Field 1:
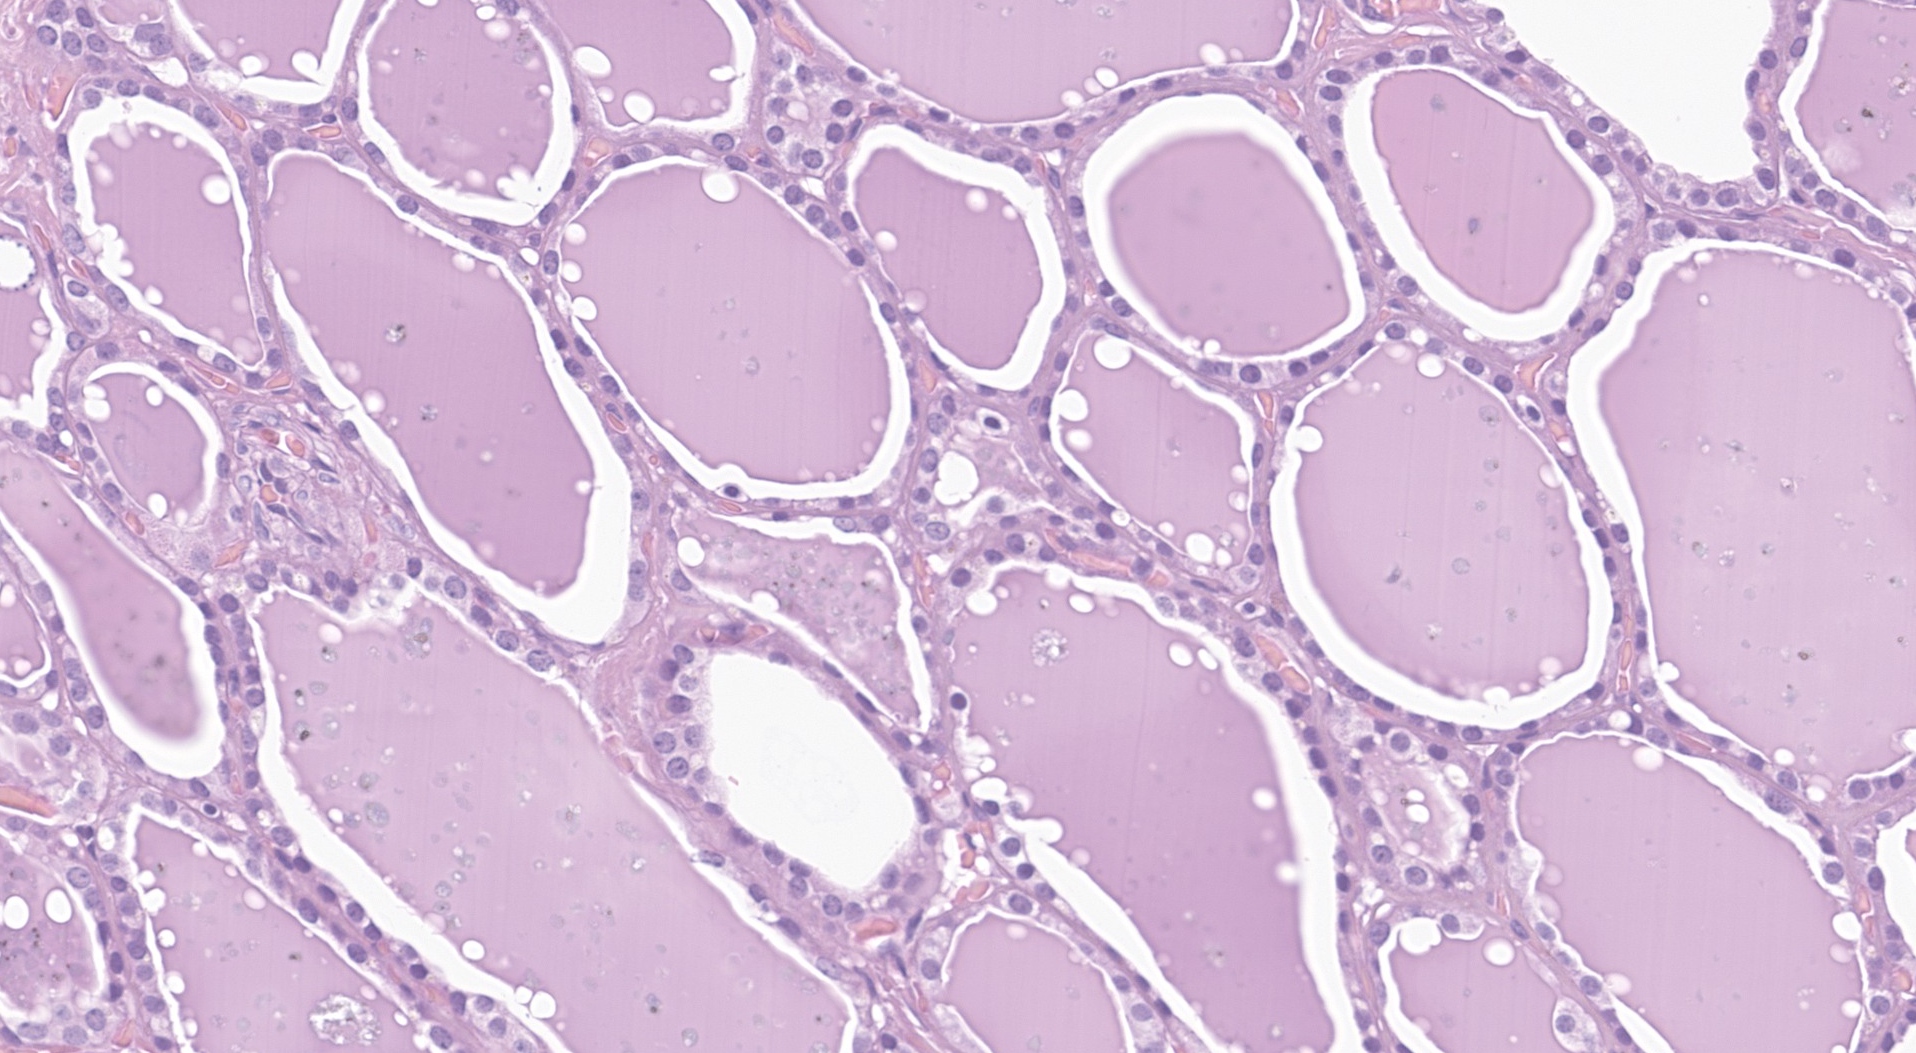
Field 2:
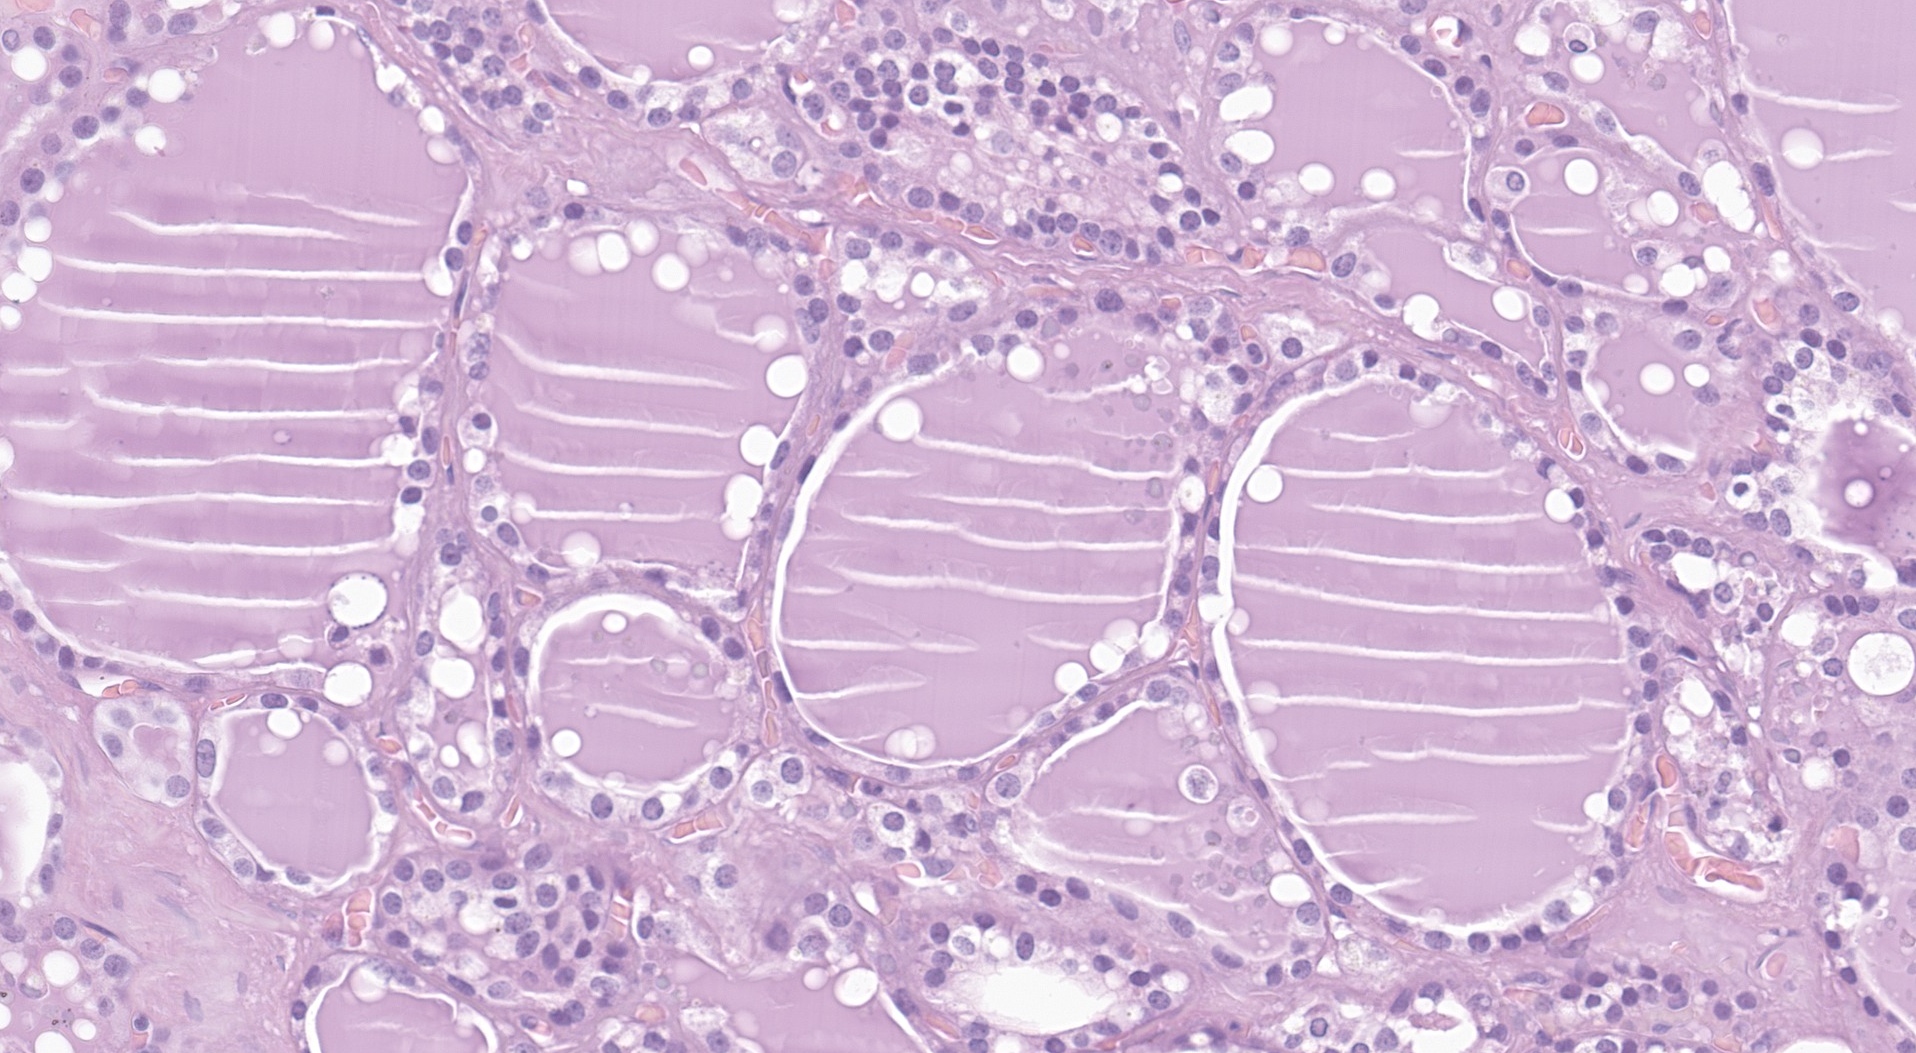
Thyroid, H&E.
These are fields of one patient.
Impression: thyroid tissue without features of papillary carcinoma.